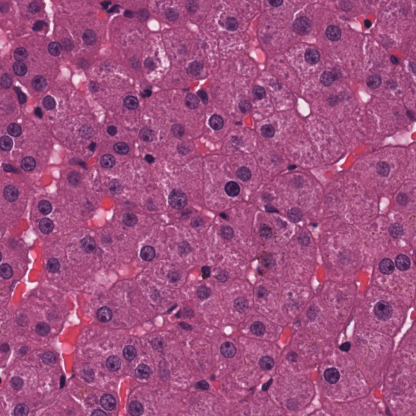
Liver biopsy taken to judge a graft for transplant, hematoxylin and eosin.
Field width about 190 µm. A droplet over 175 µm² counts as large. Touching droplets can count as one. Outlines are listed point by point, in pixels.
Fat droplets take up under 0.5% of the tissue in this field, only small droplets, 2 in all.